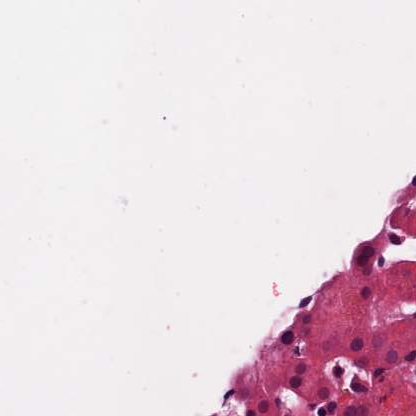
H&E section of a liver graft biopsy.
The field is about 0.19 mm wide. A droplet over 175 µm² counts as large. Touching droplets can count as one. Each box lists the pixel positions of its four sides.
No fat droplets are marked in this field.